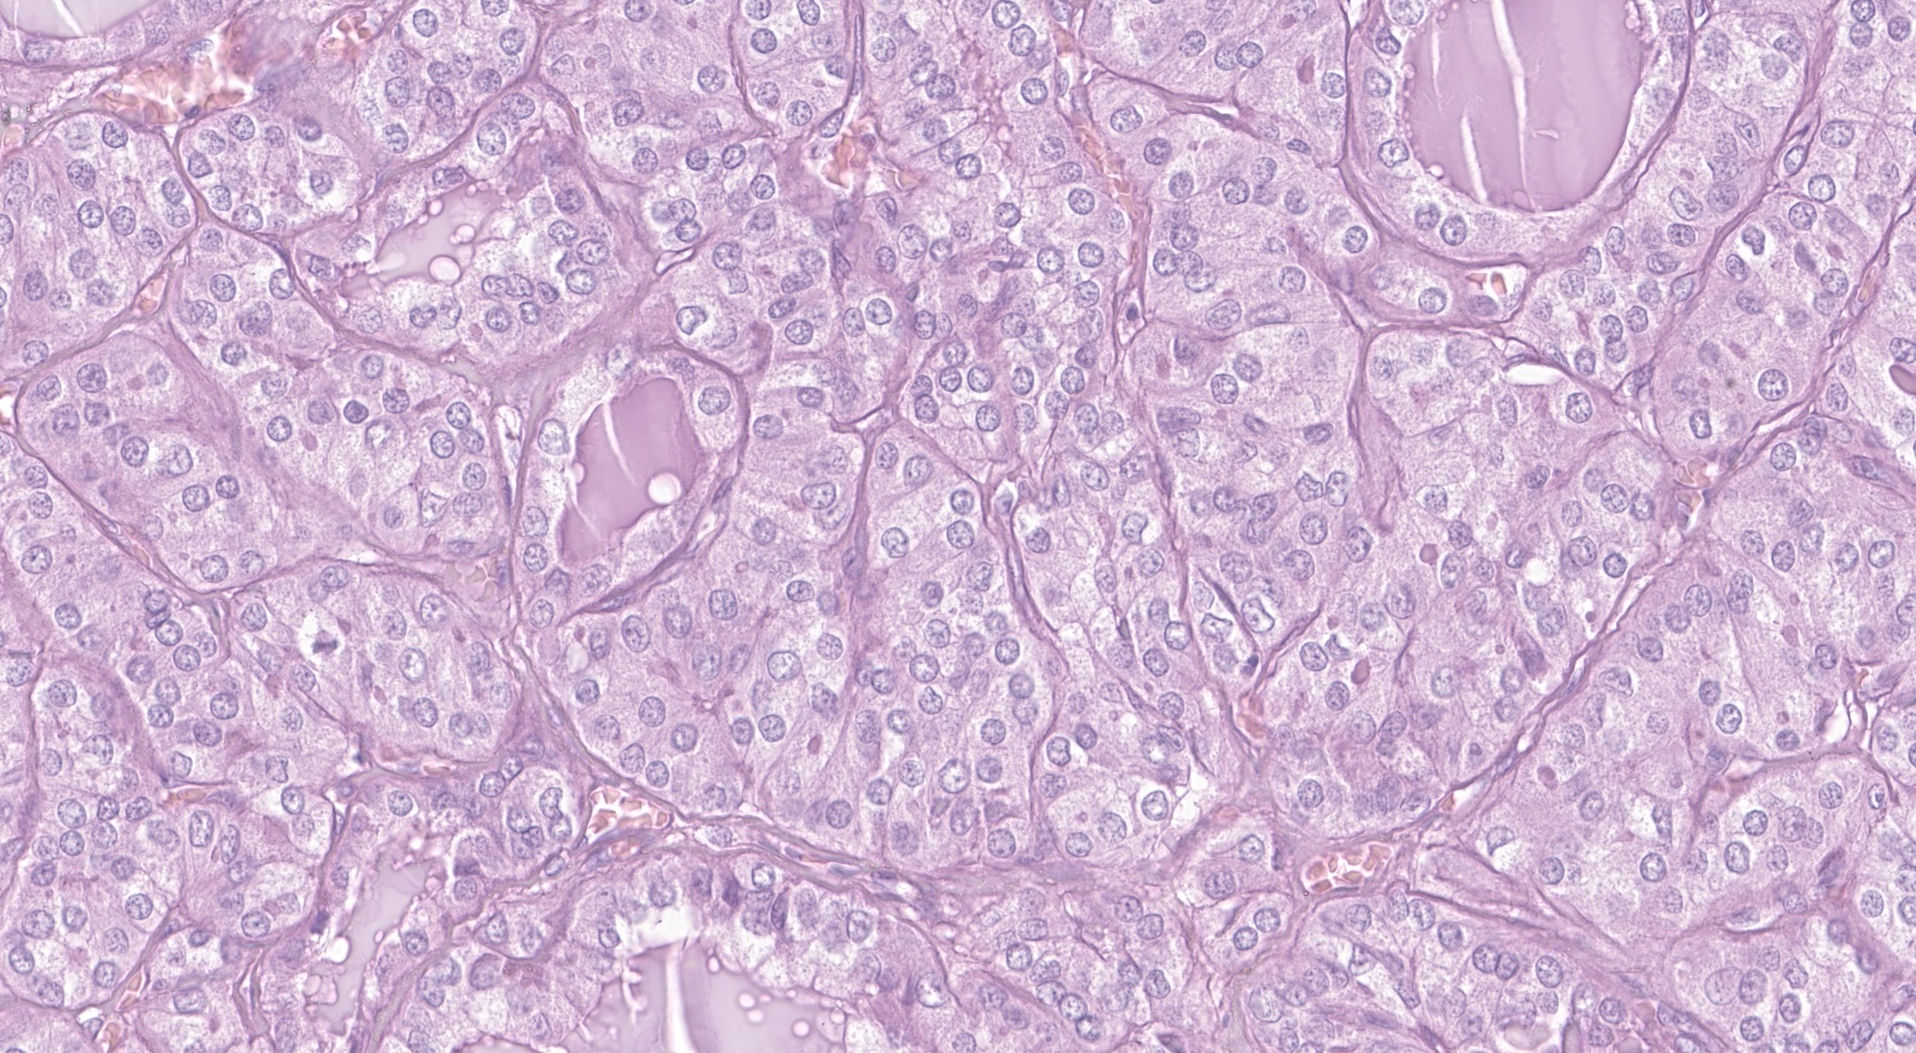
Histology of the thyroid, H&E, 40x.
The tissue shows features of papillary thyroid carcinoma.